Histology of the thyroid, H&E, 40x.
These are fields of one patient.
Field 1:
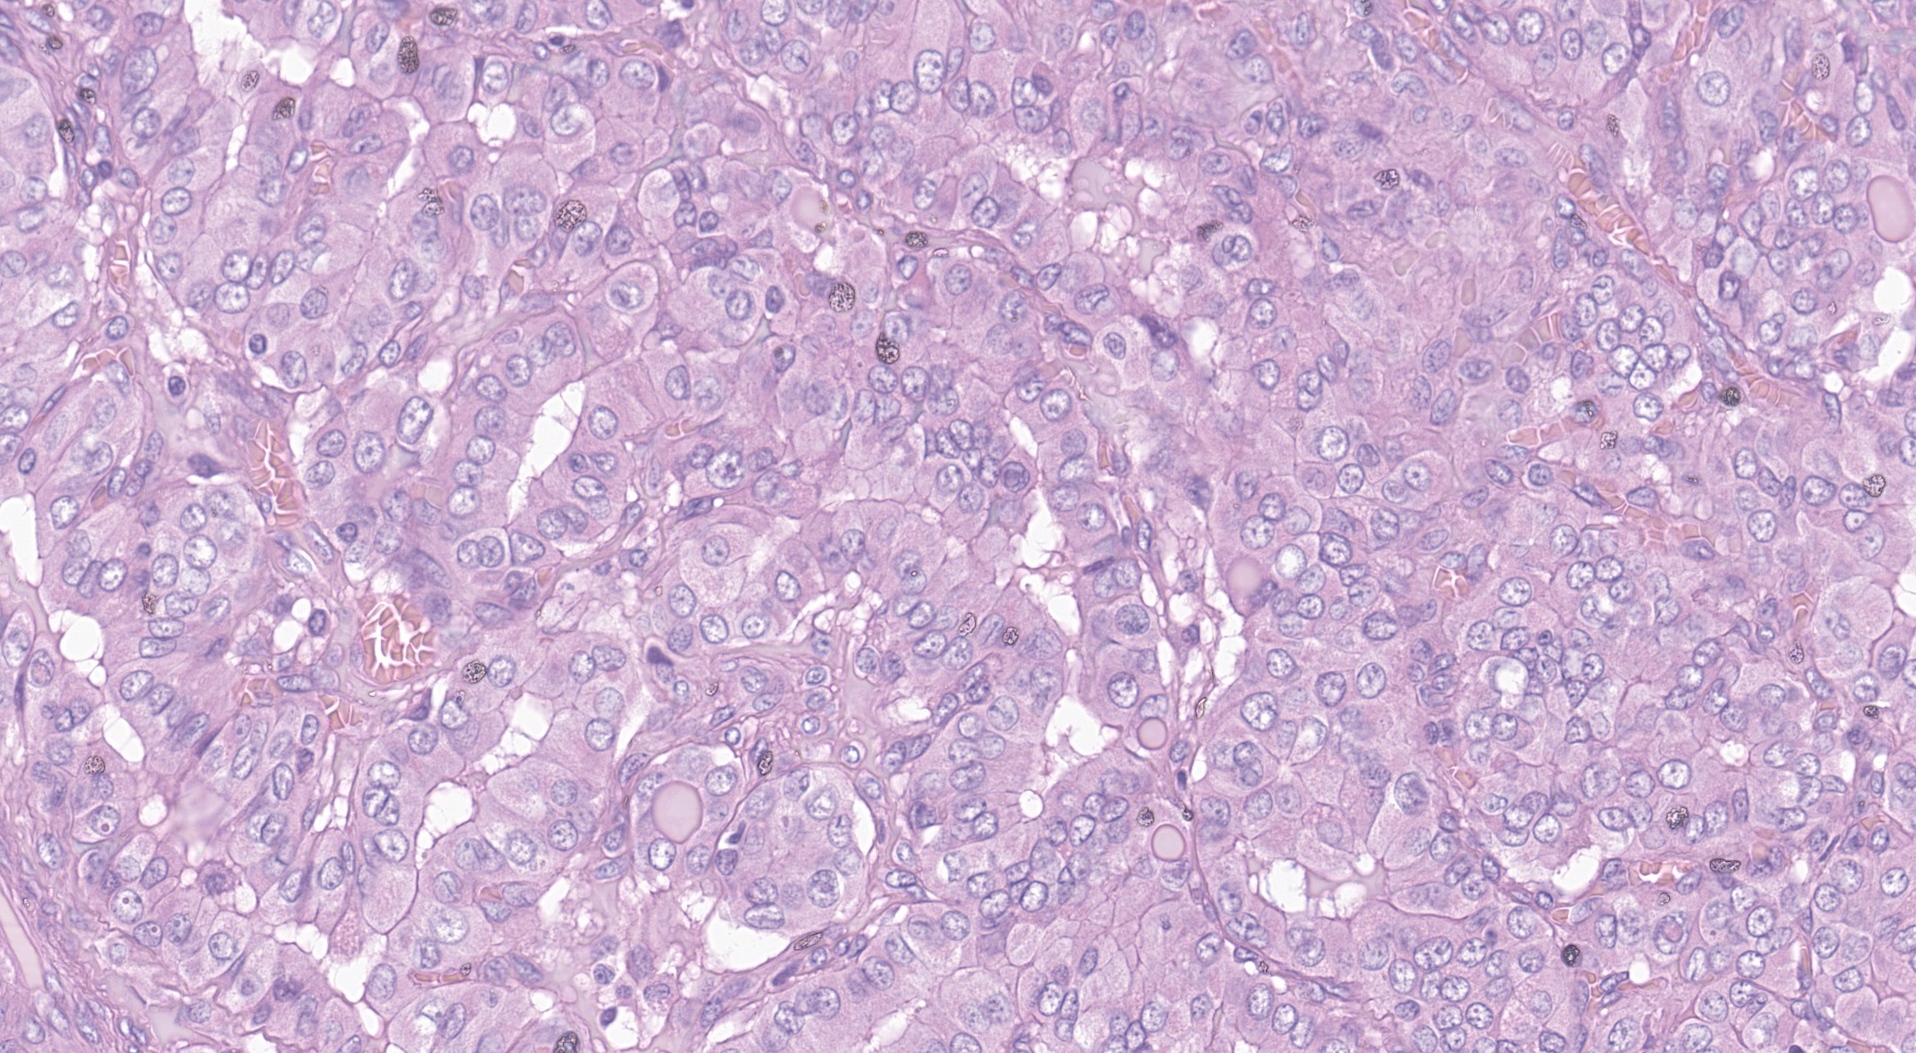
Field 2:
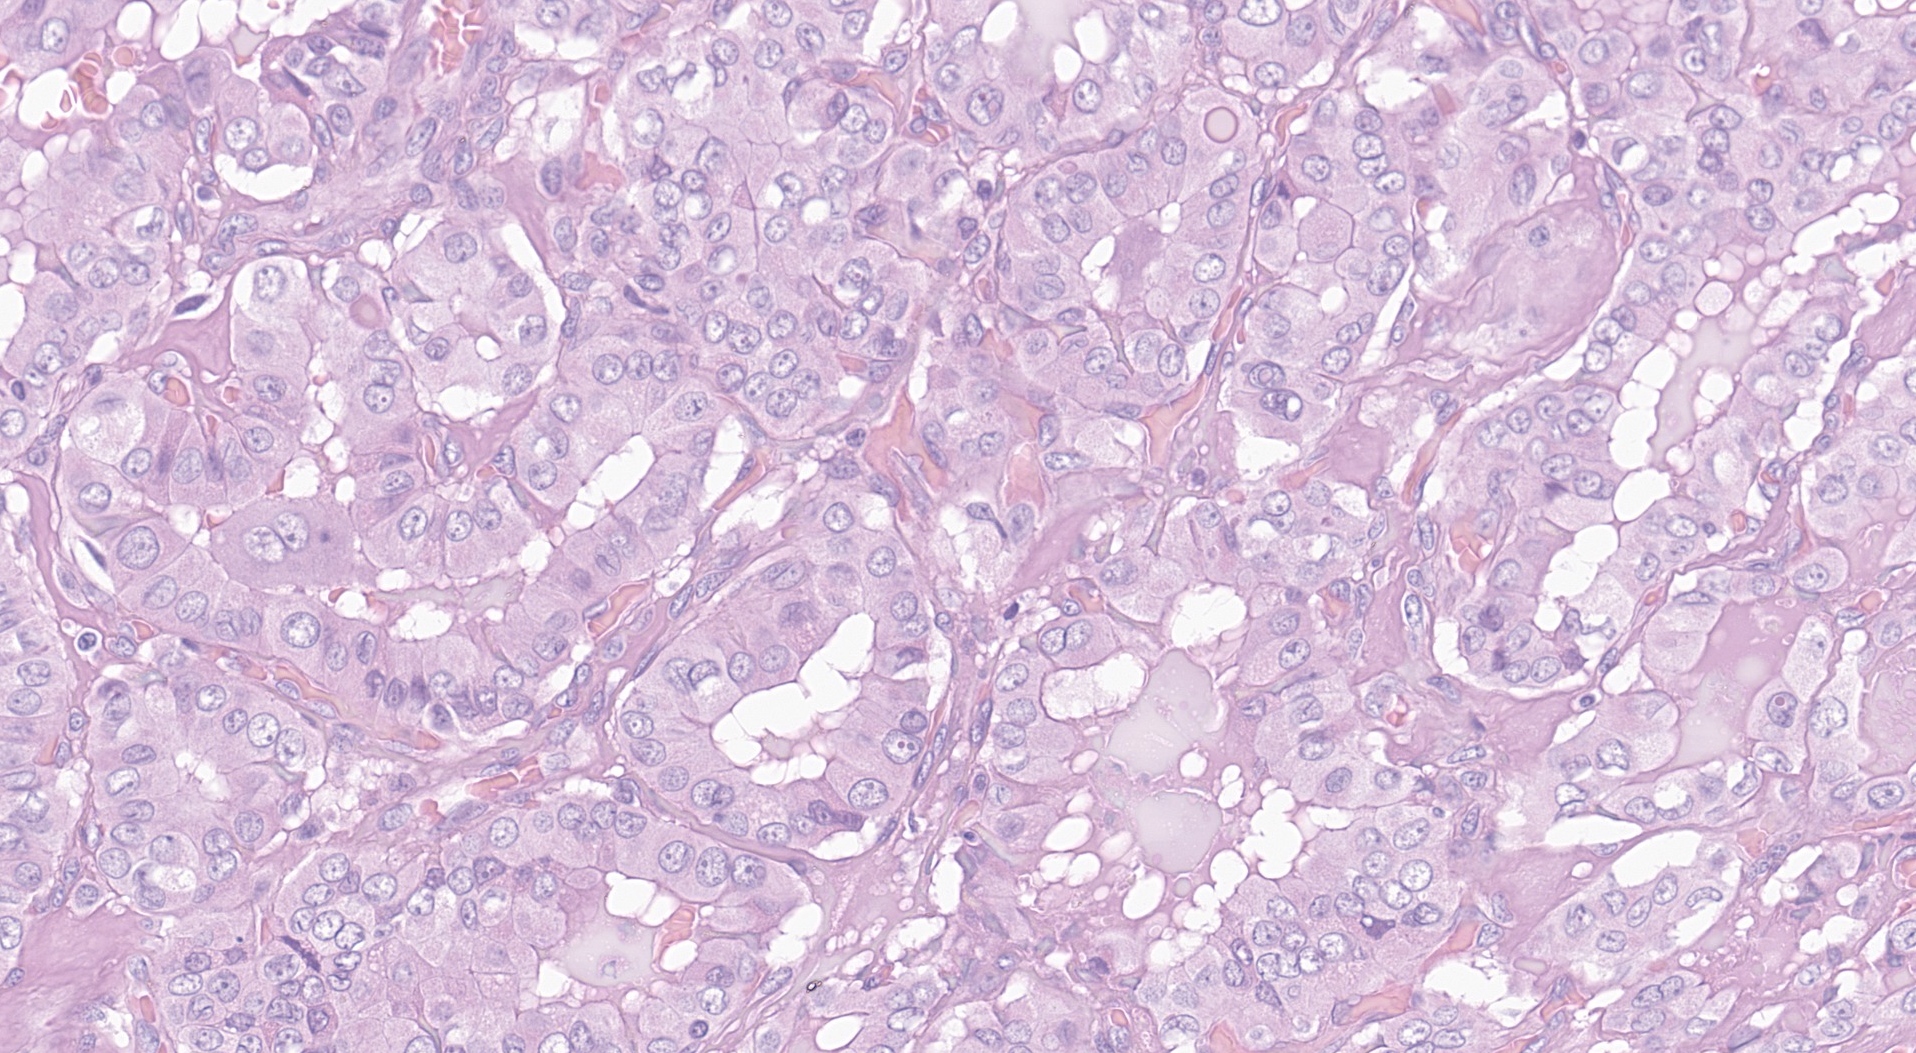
Field 1: consistent with papillary carcinoma.
Field 2: consistent with papillary carcinoma.